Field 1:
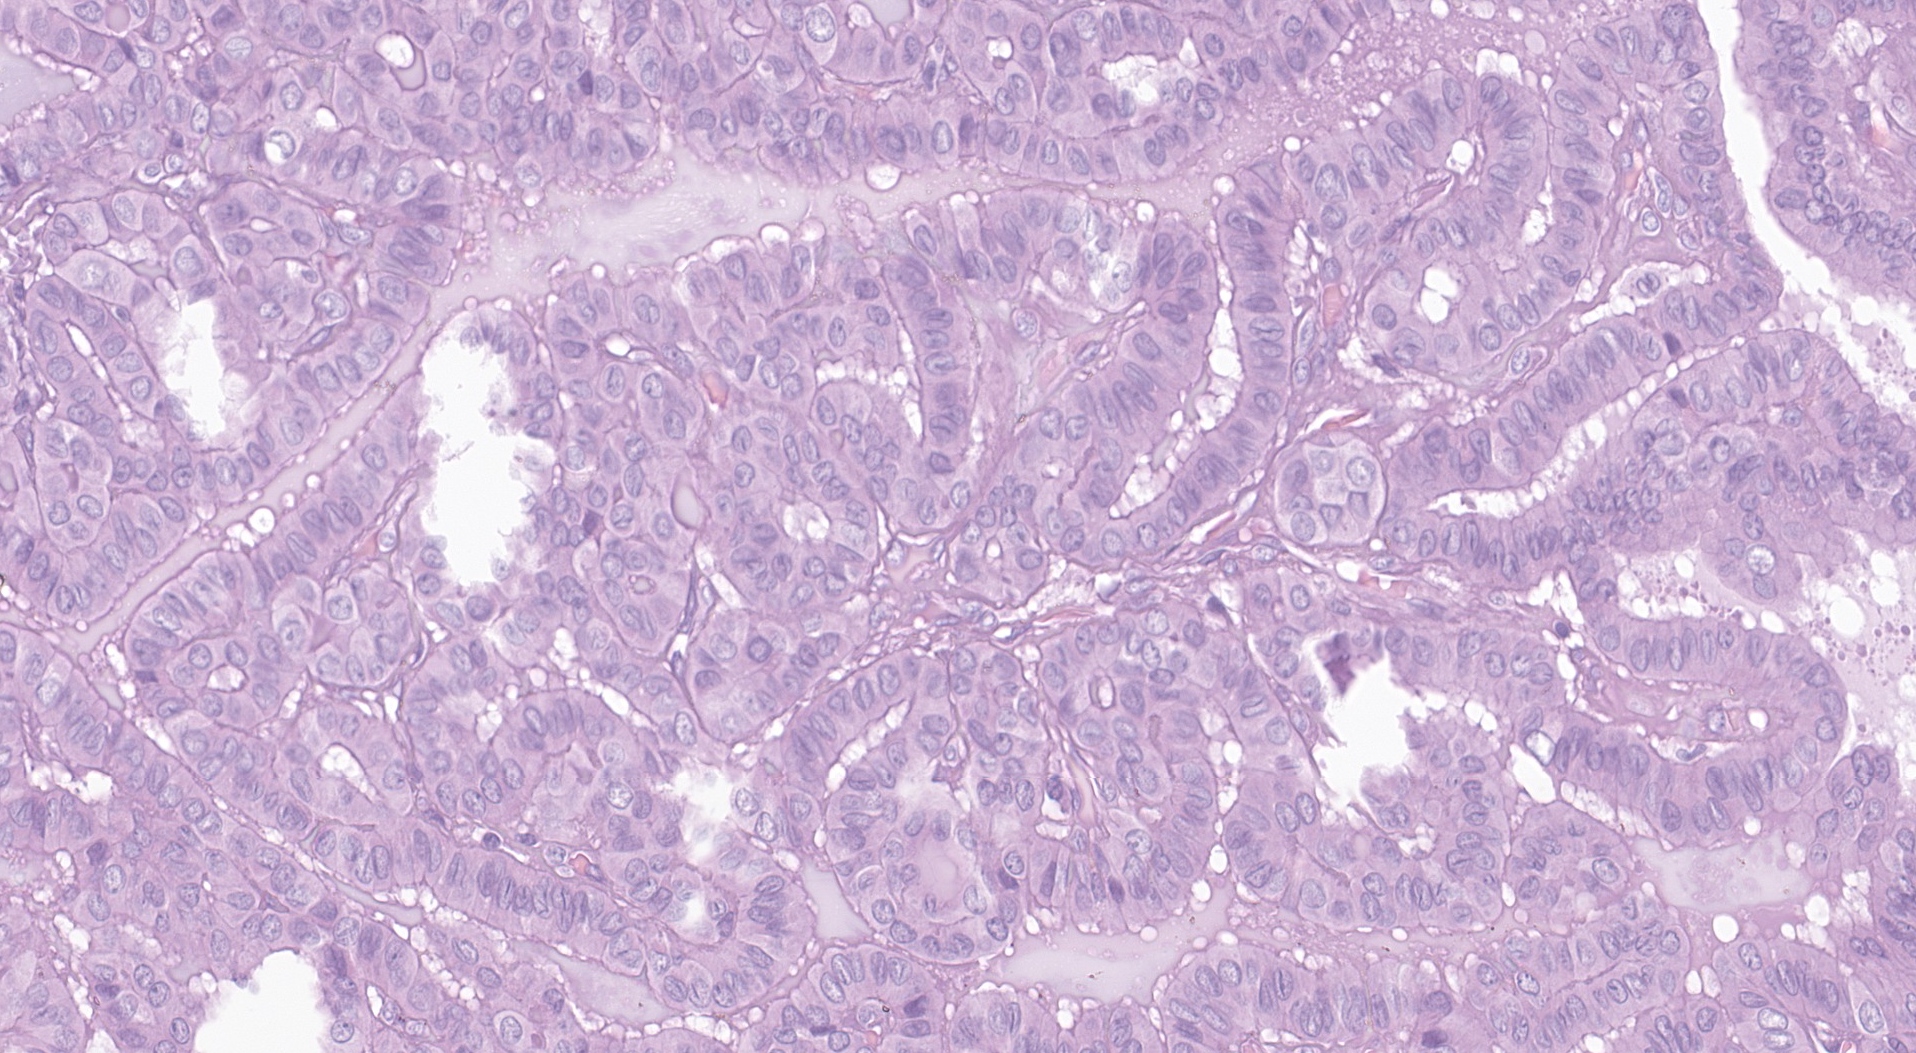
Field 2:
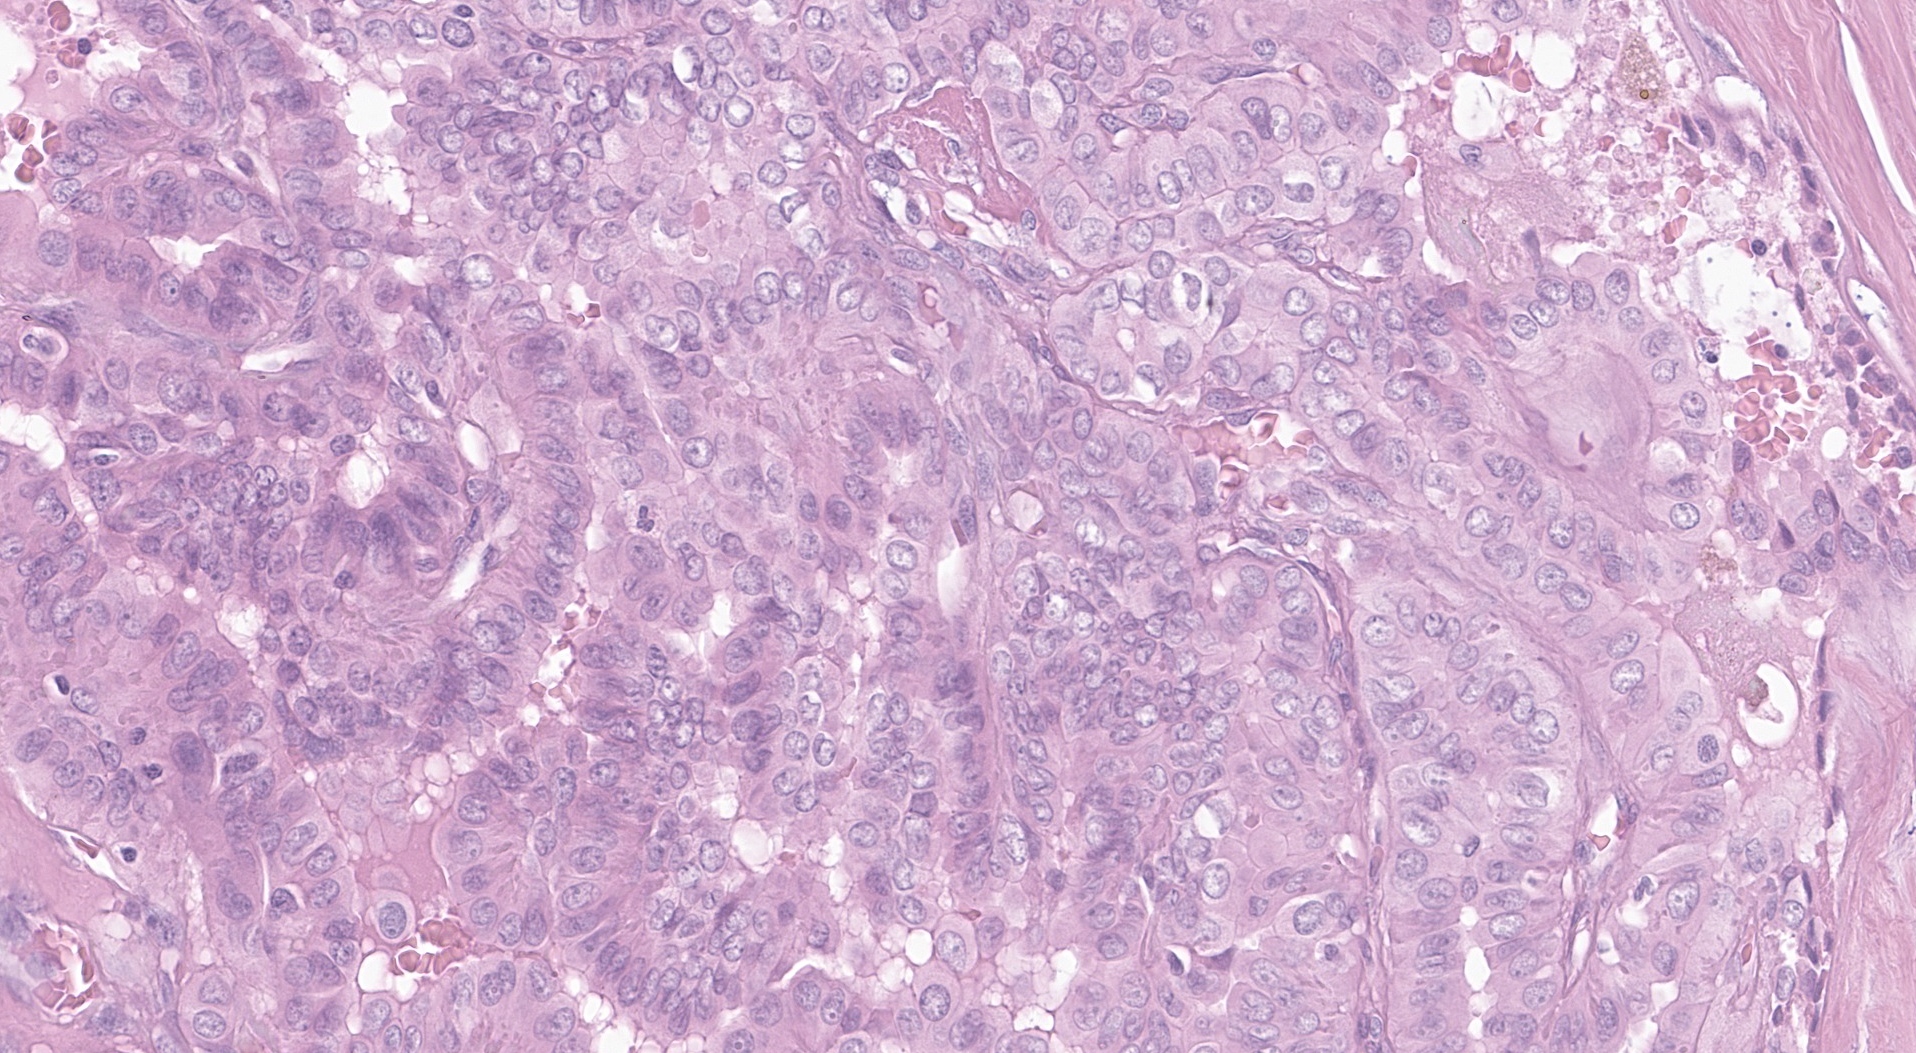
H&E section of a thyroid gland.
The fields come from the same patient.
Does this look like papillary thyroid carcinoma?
Yes. The findings are consistent with papillary carcinoma of the thyroid.